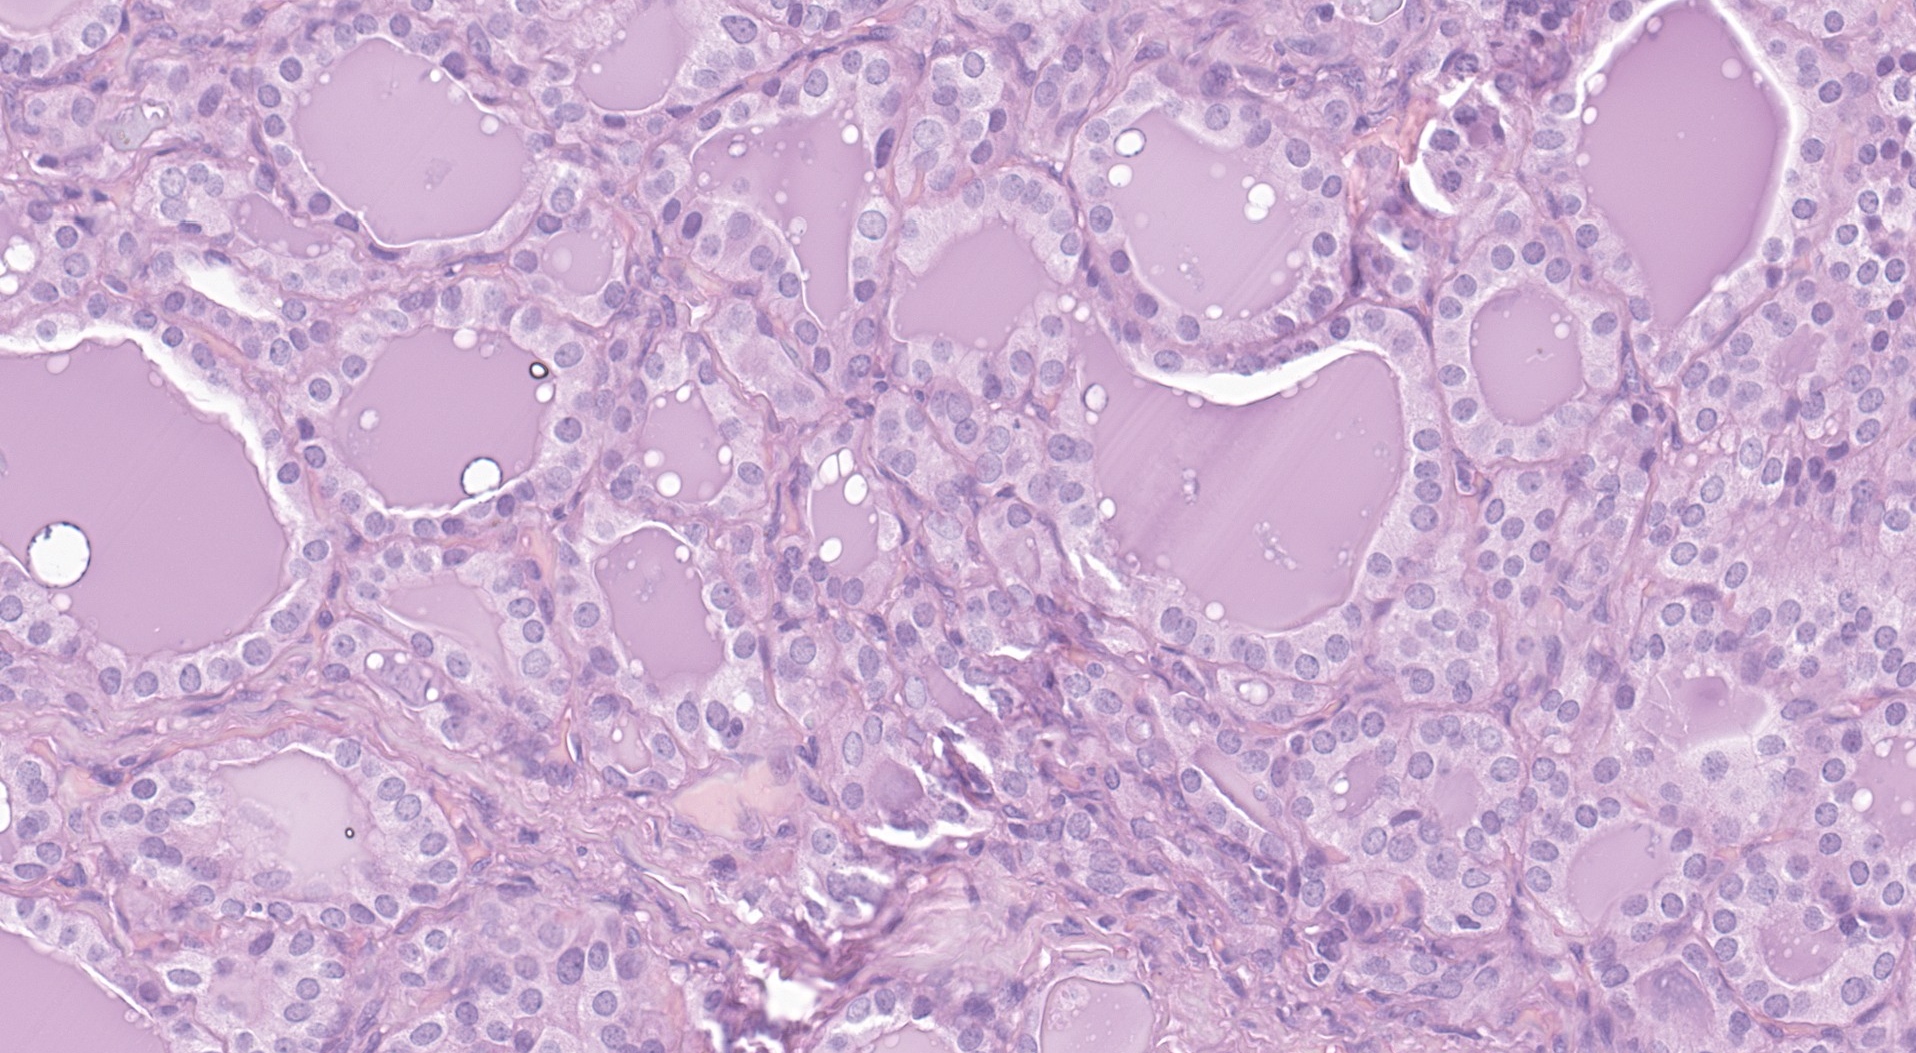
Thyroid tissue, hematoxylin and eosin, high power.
Microscopy: no sign of papillary carcinoma.